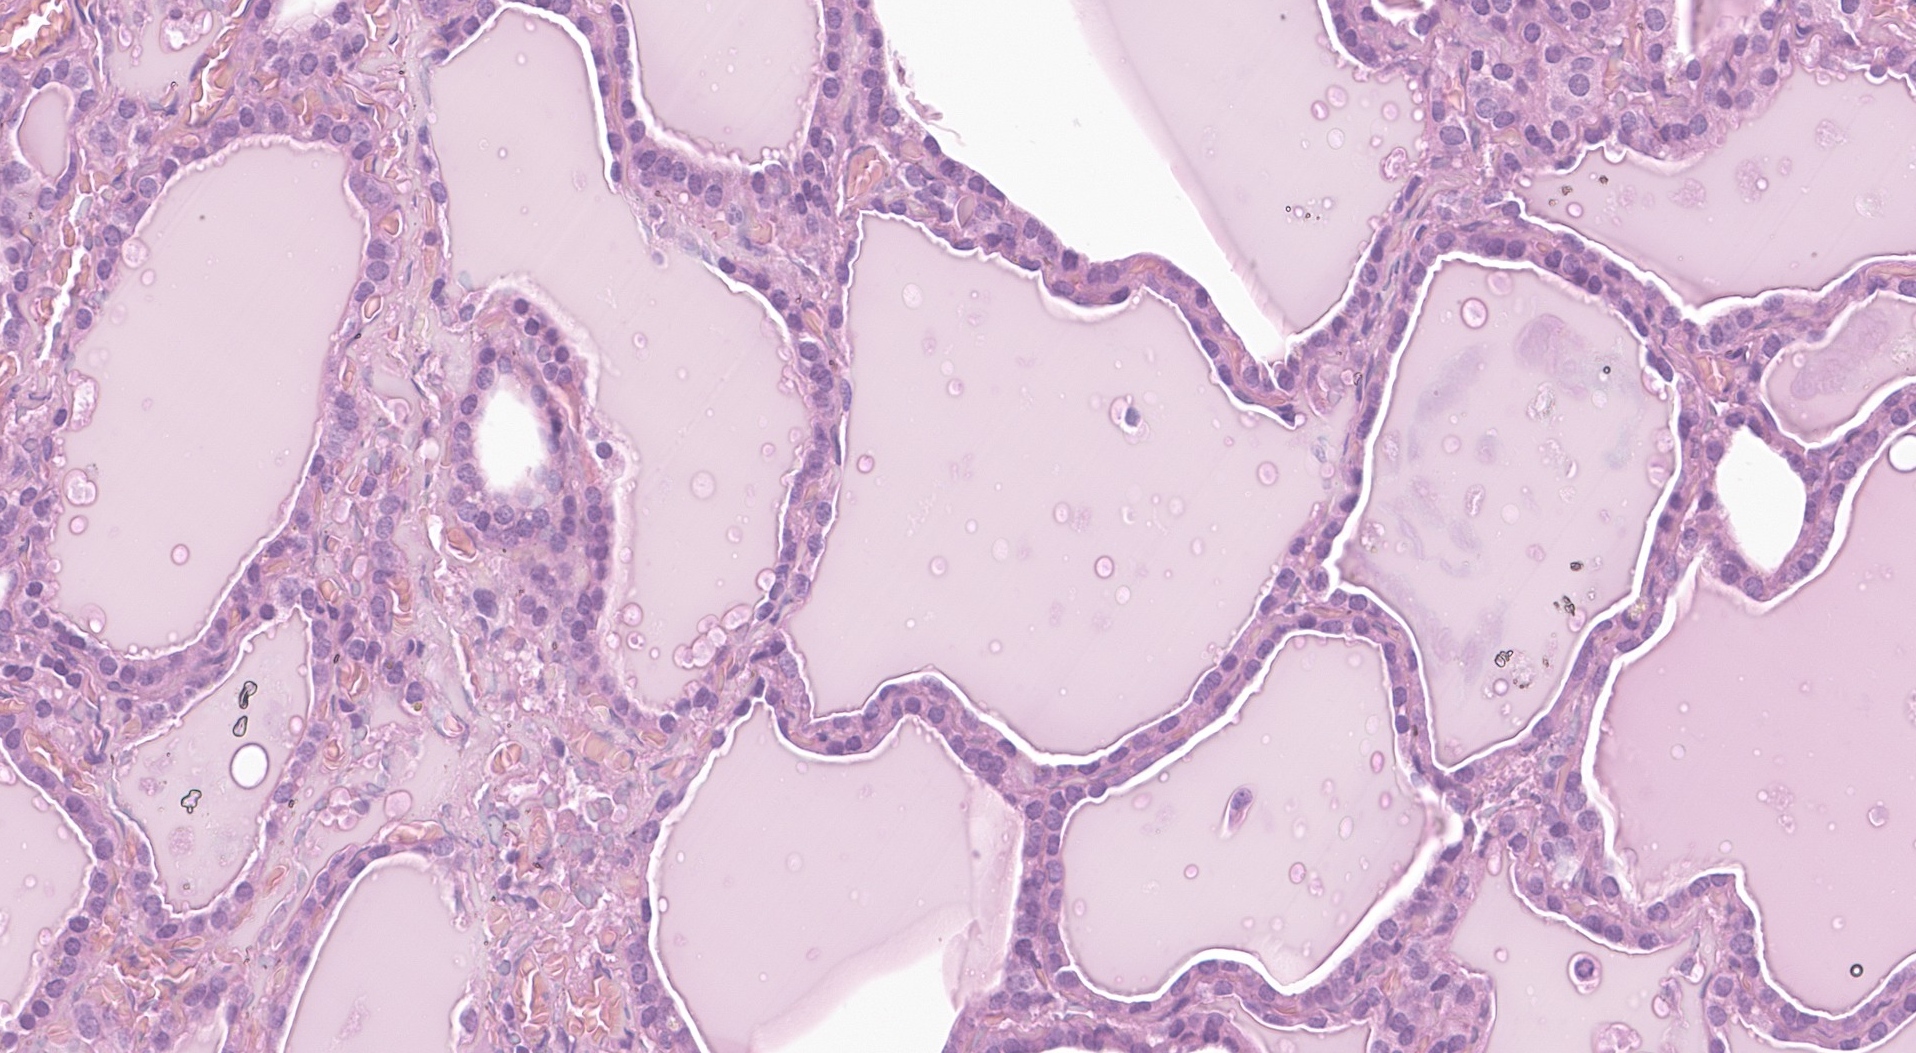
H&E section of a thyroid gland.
Impression: no sign of papillary carcinoma.